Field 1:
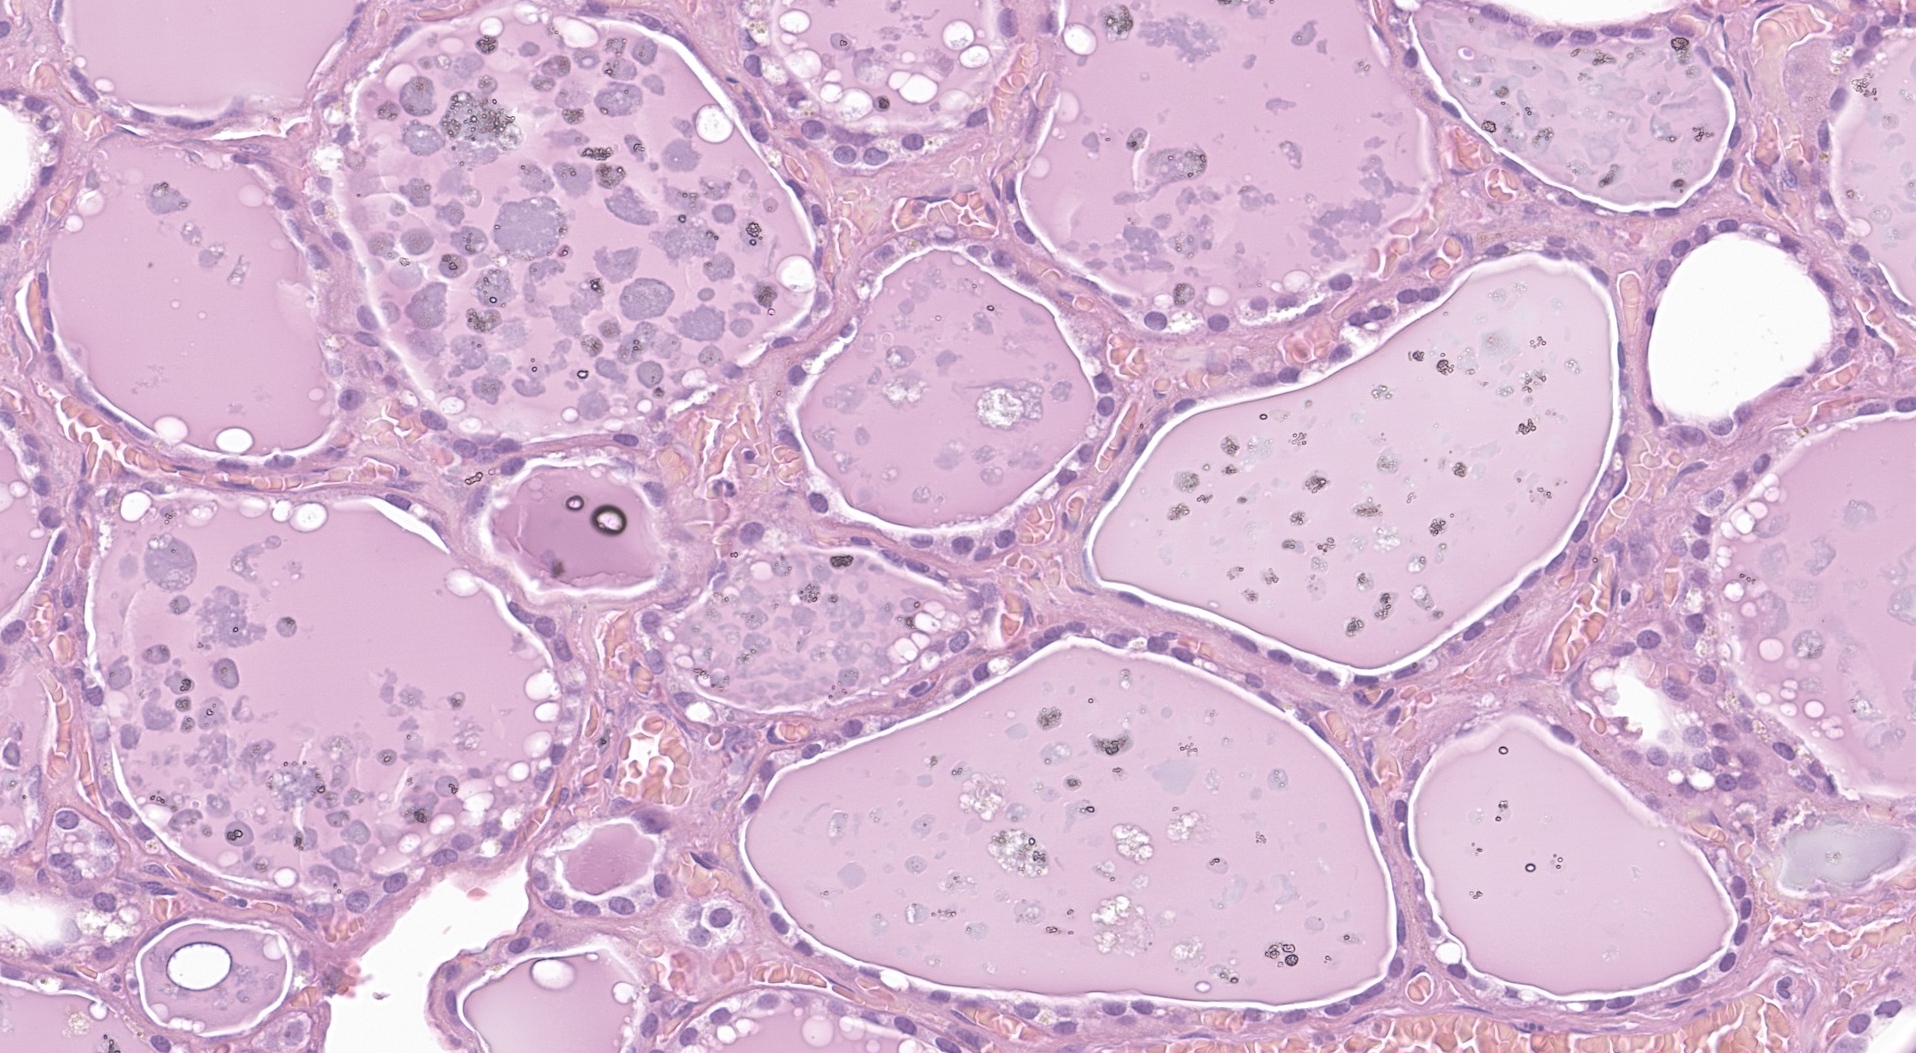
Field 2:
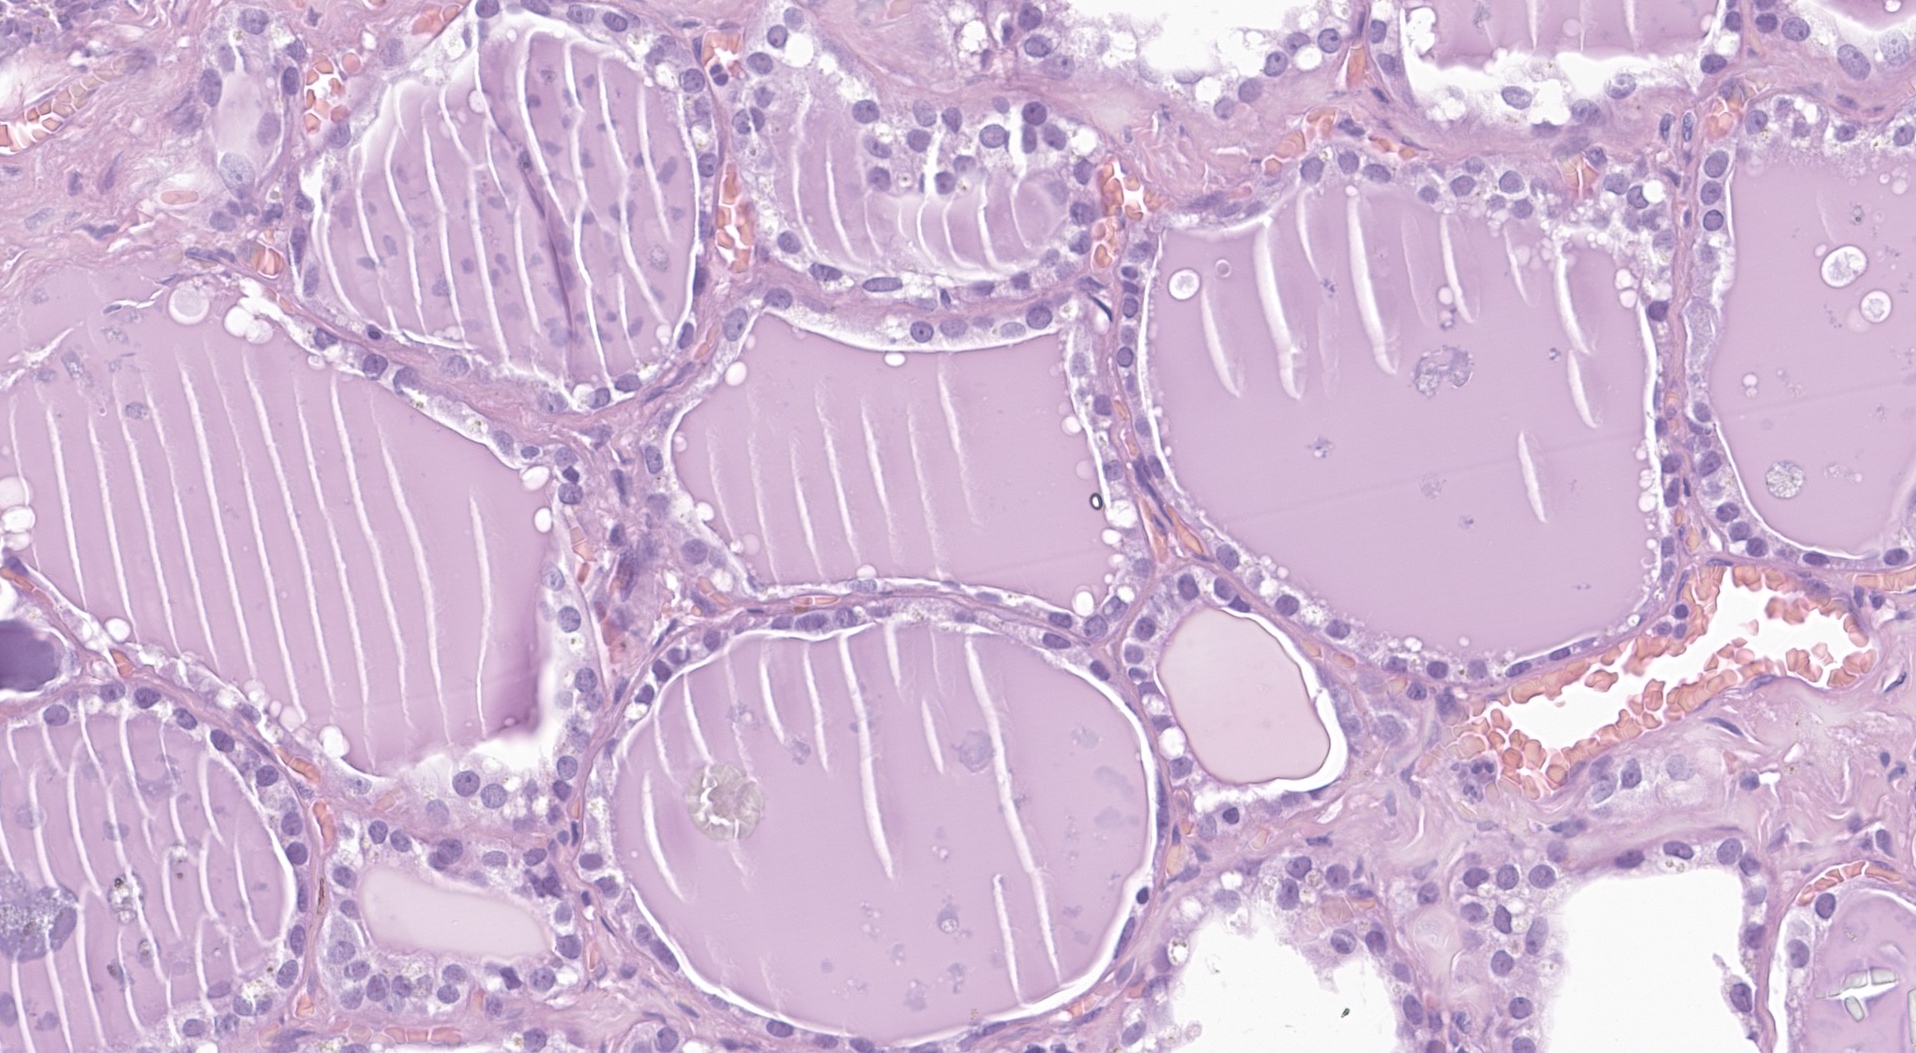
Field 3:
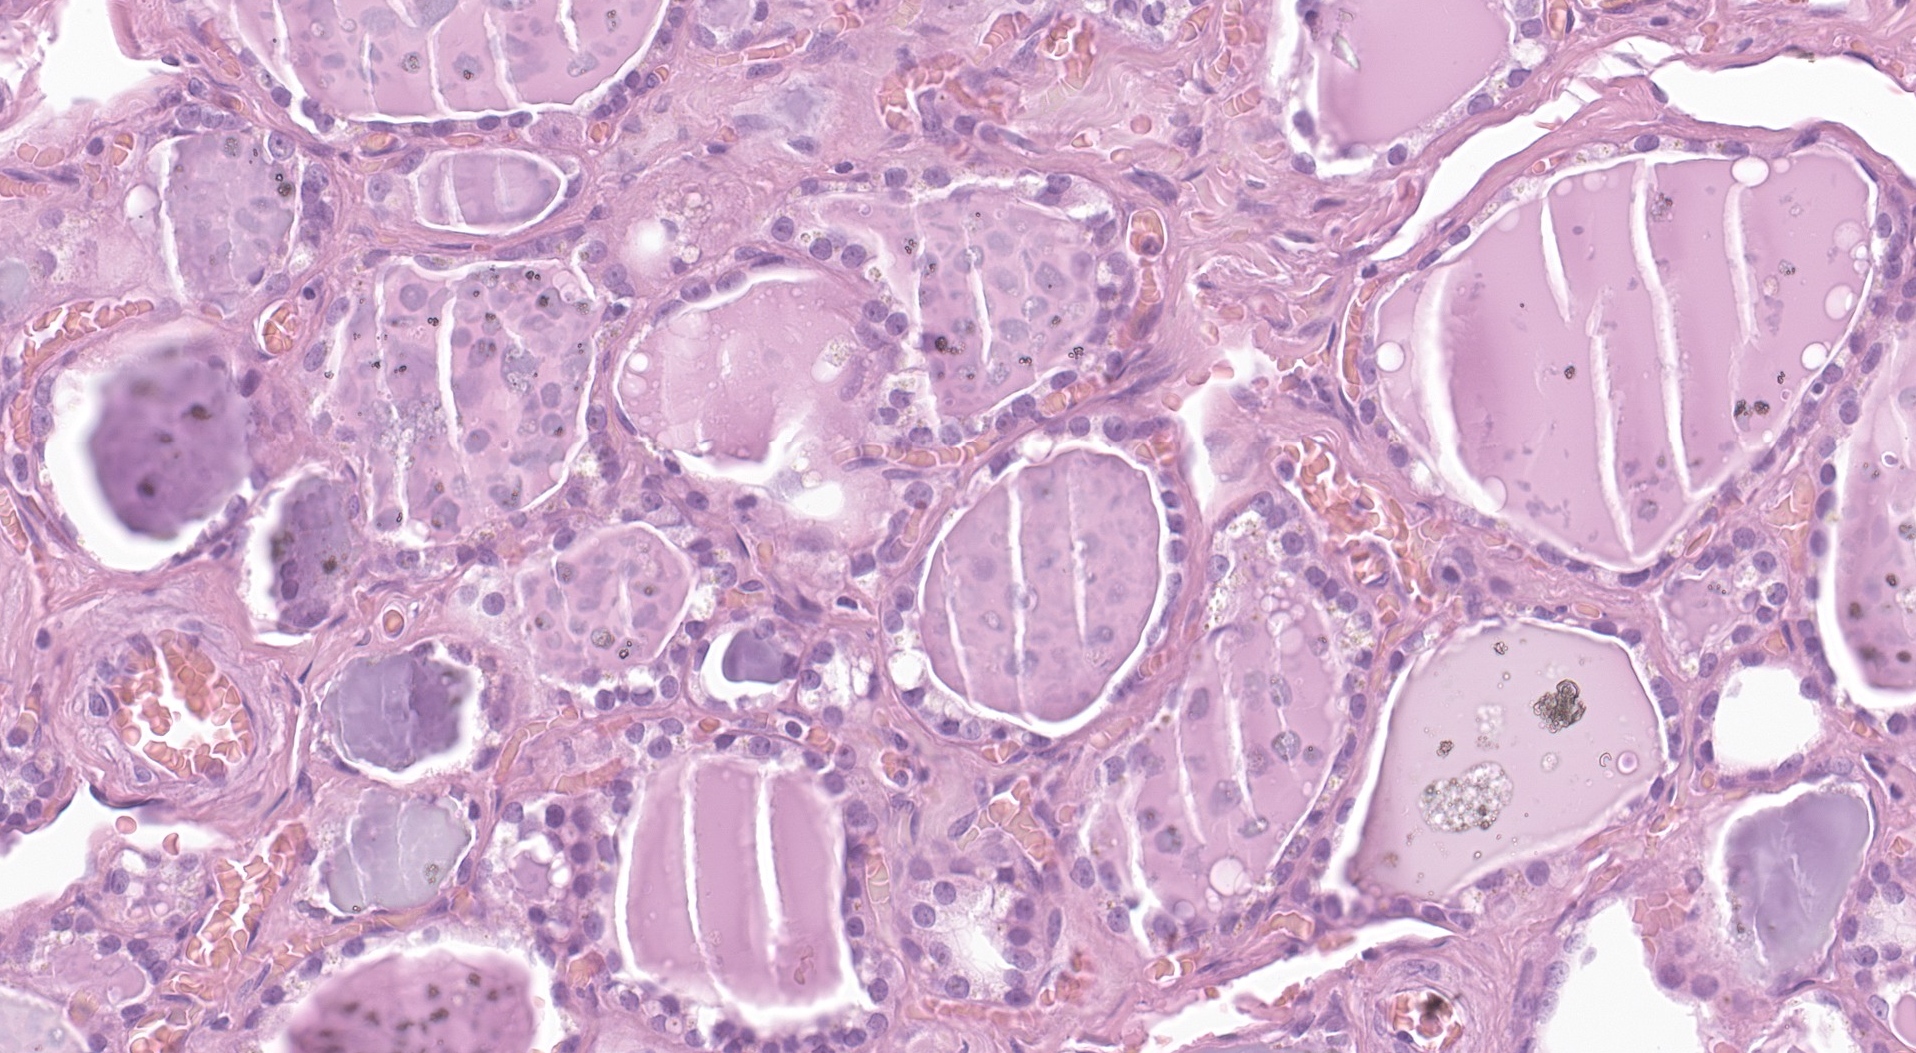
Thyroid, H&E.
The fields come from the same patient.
Findings: no sign of papillary carcinoma.